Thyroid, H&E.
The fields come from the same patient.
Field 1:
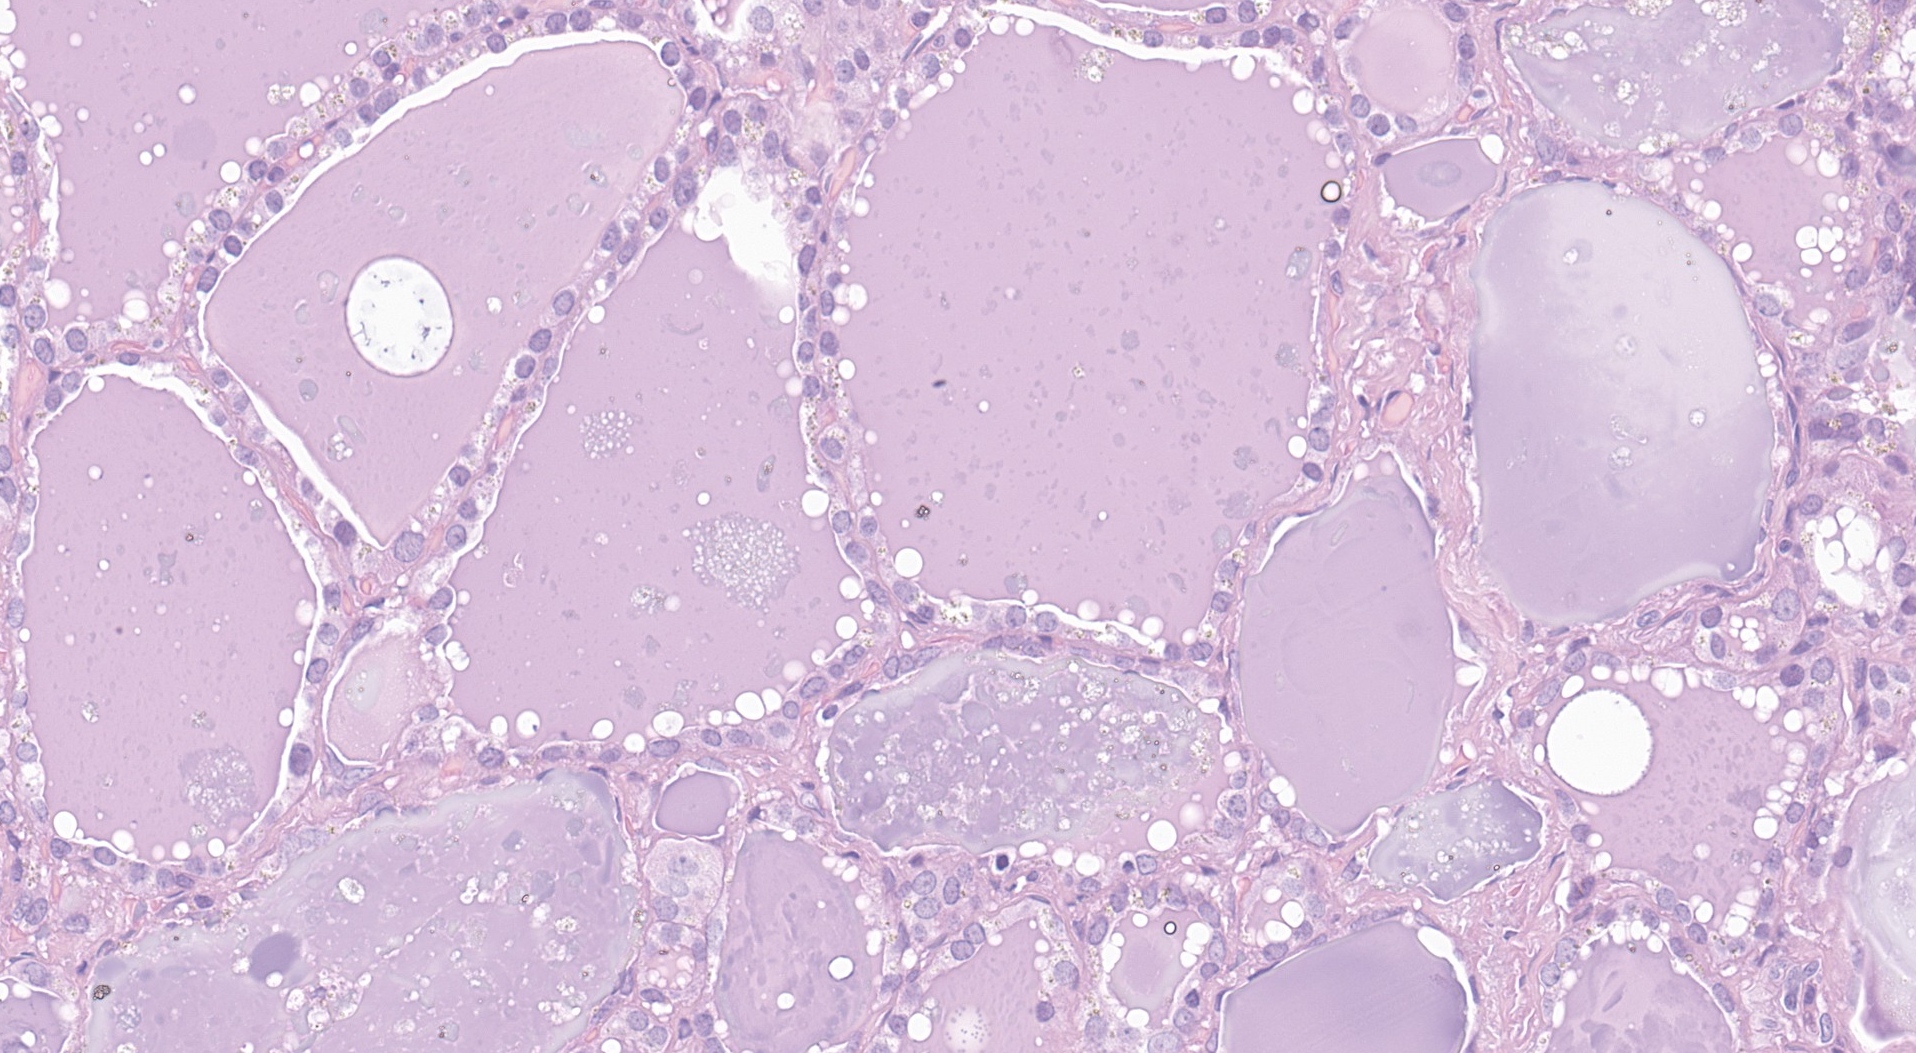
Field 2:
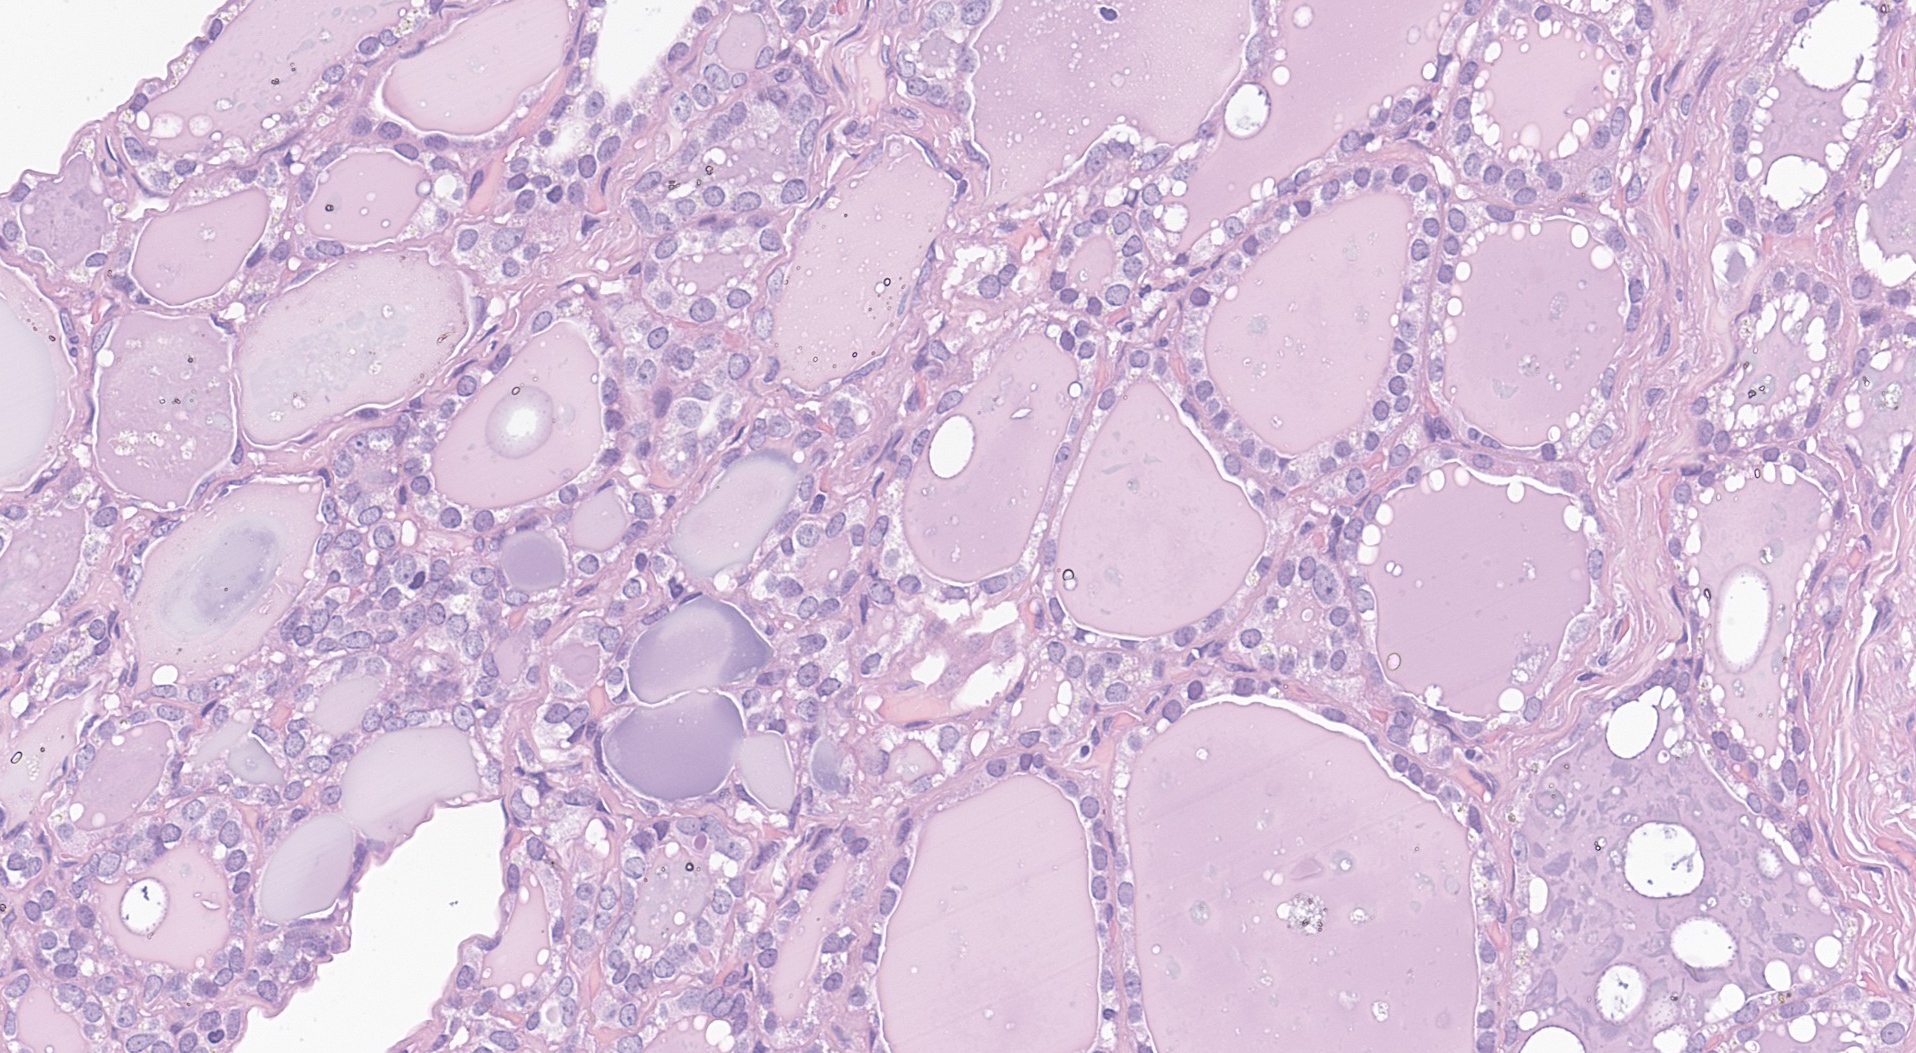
There are no features of papillary thyroid carcinoma.